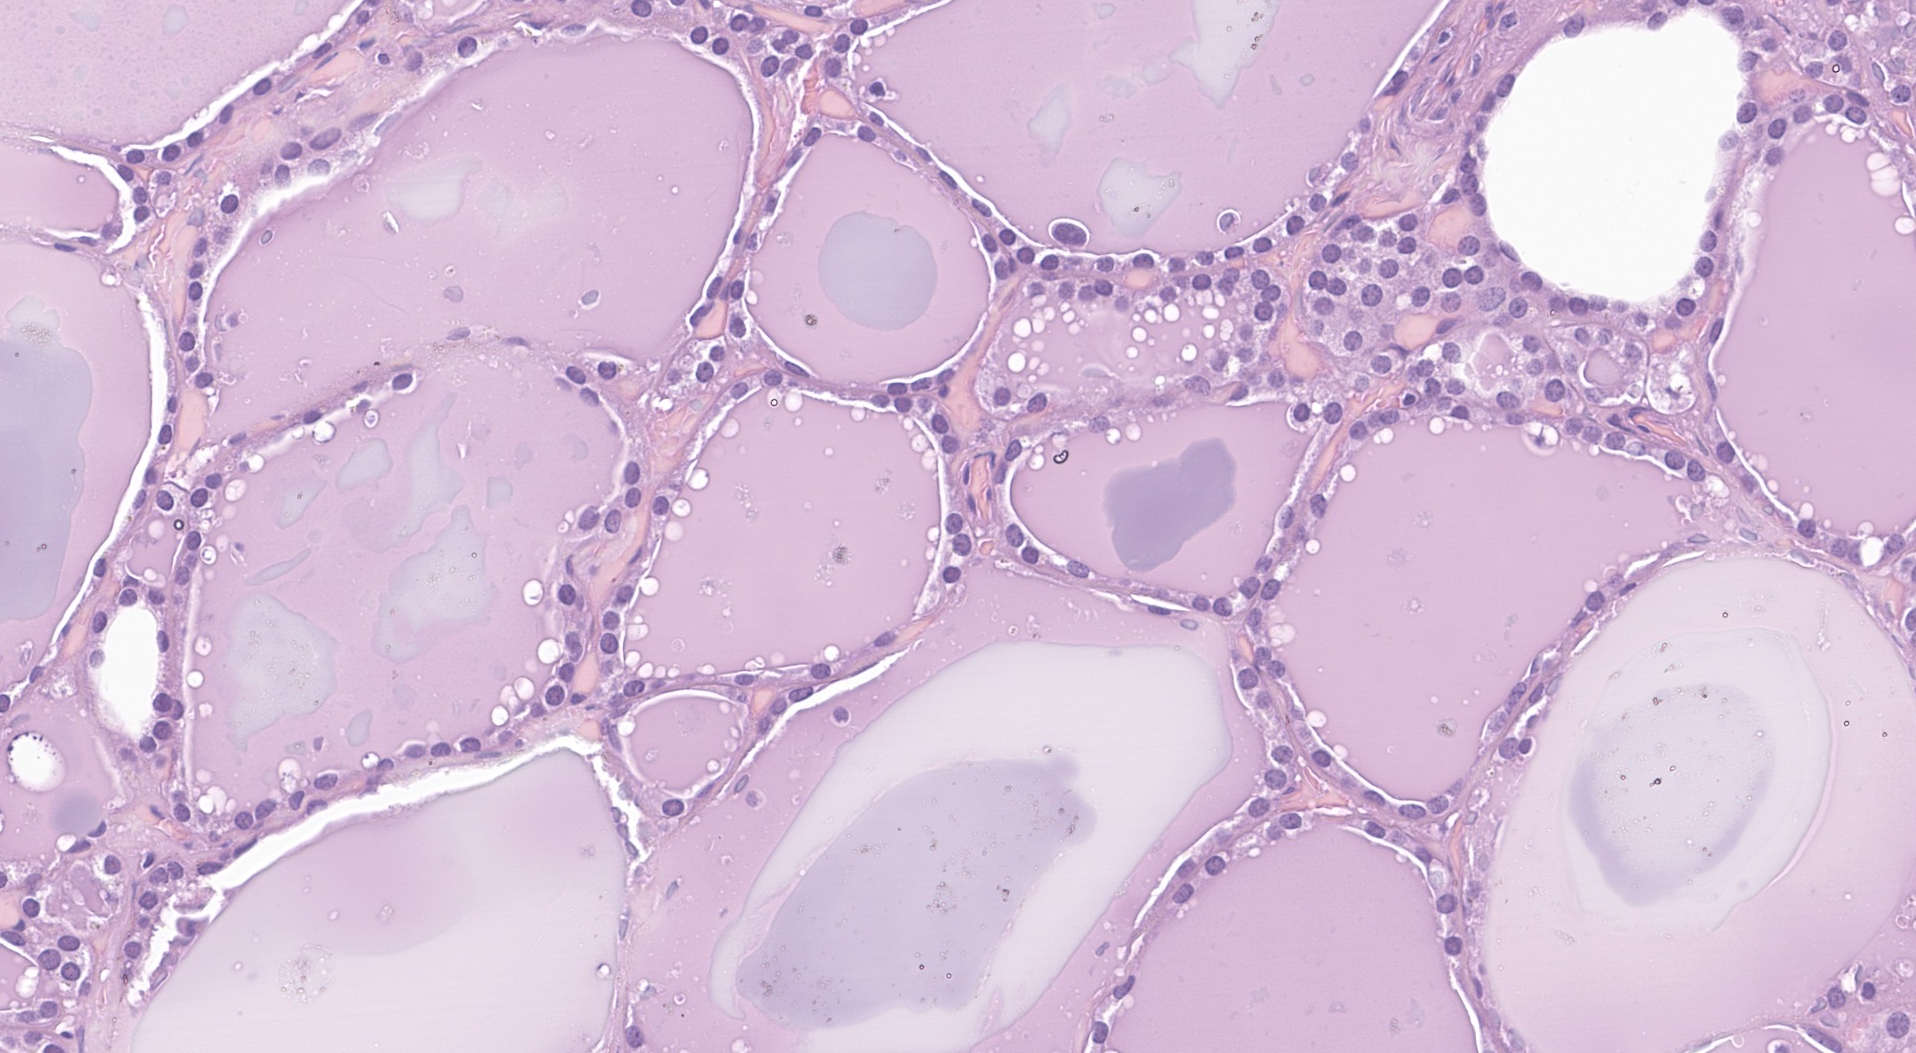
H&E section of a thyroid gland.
Impression: no features of papillary thyroid carcinoma.